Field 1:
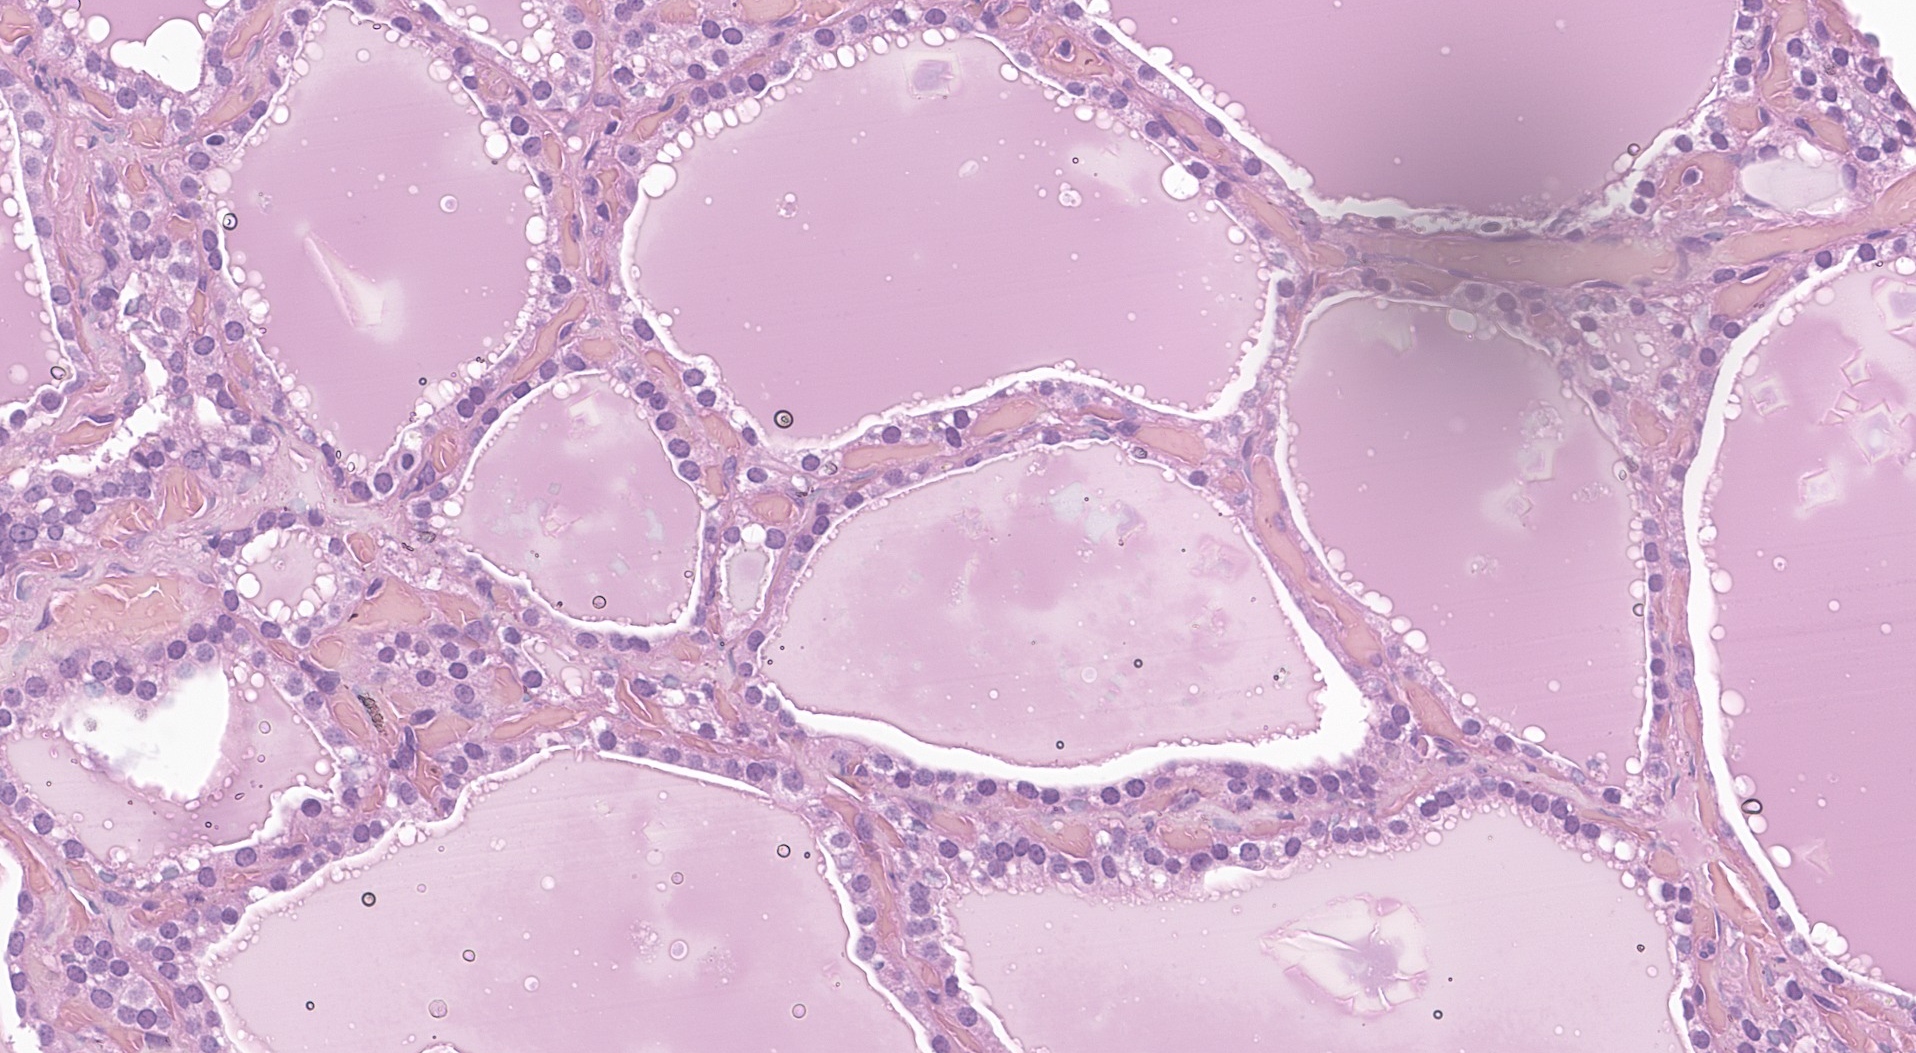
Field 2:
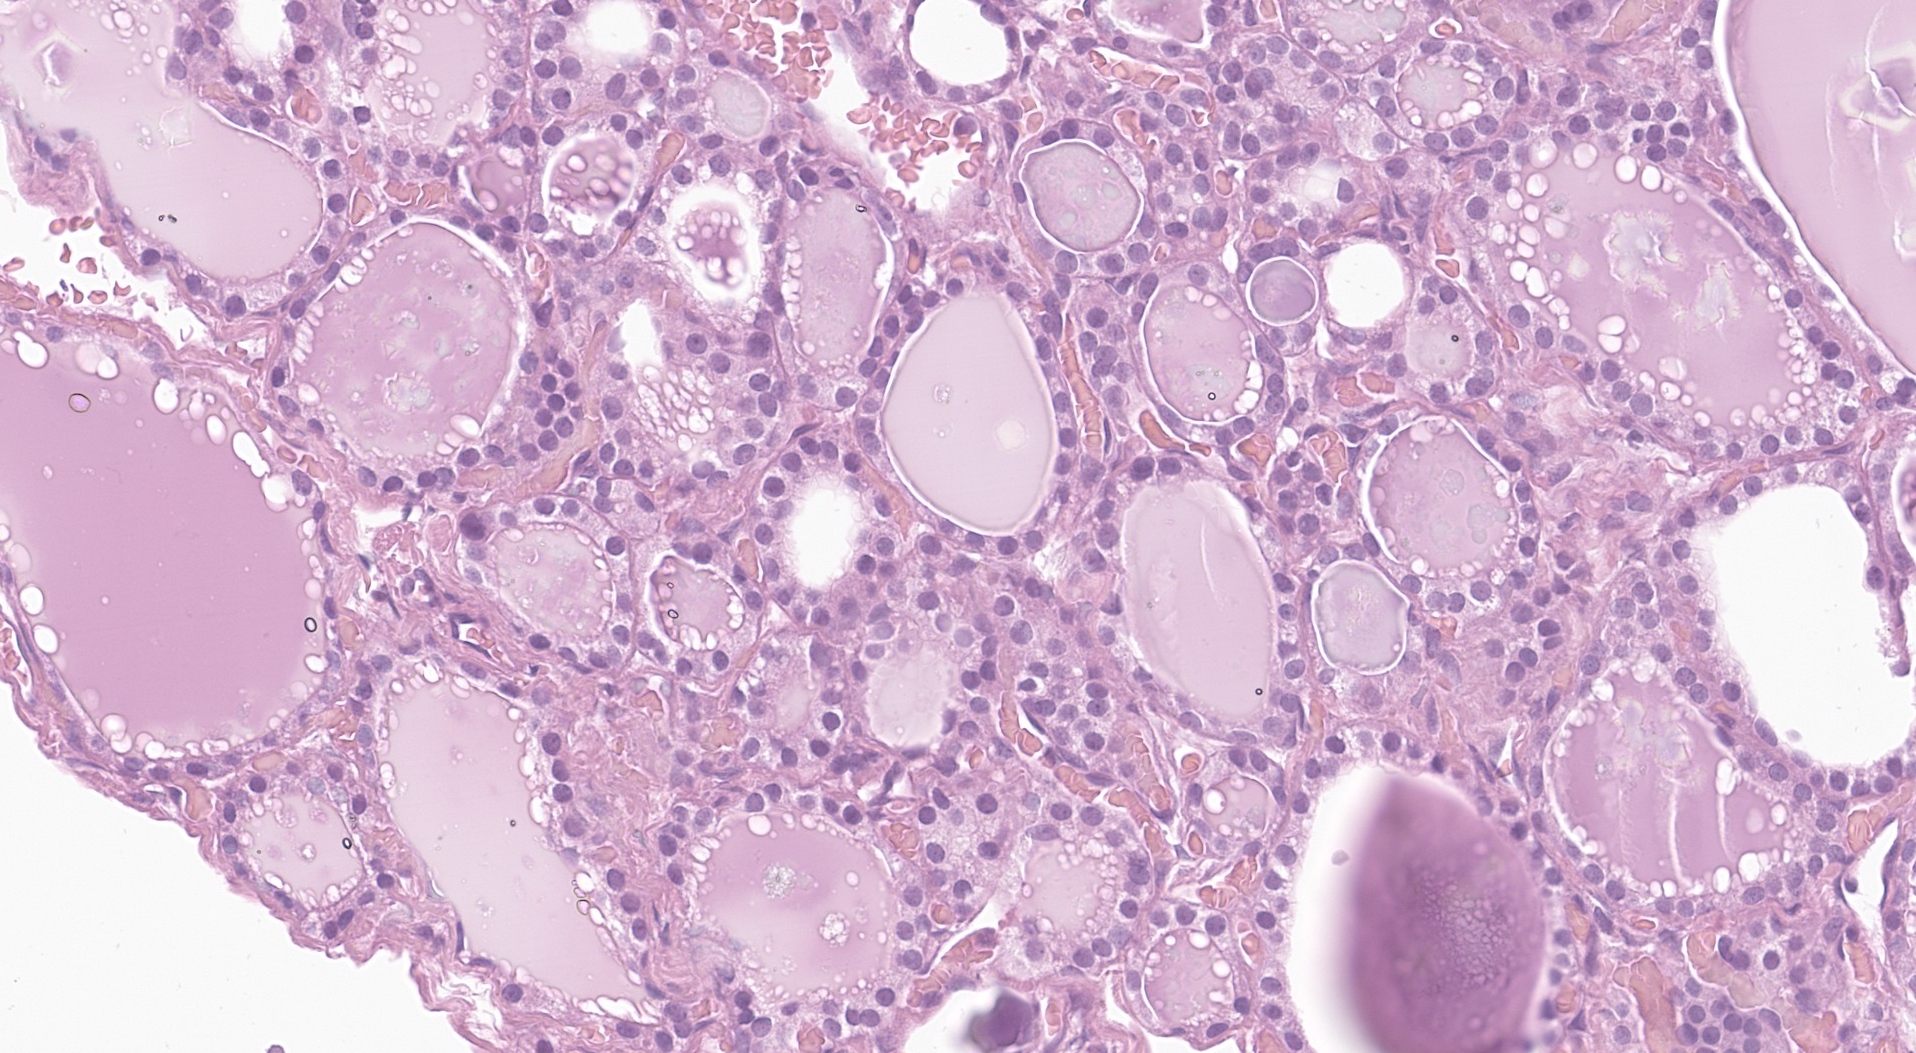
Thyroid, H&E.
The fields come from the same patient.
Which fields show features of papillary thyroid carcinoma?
None of them.